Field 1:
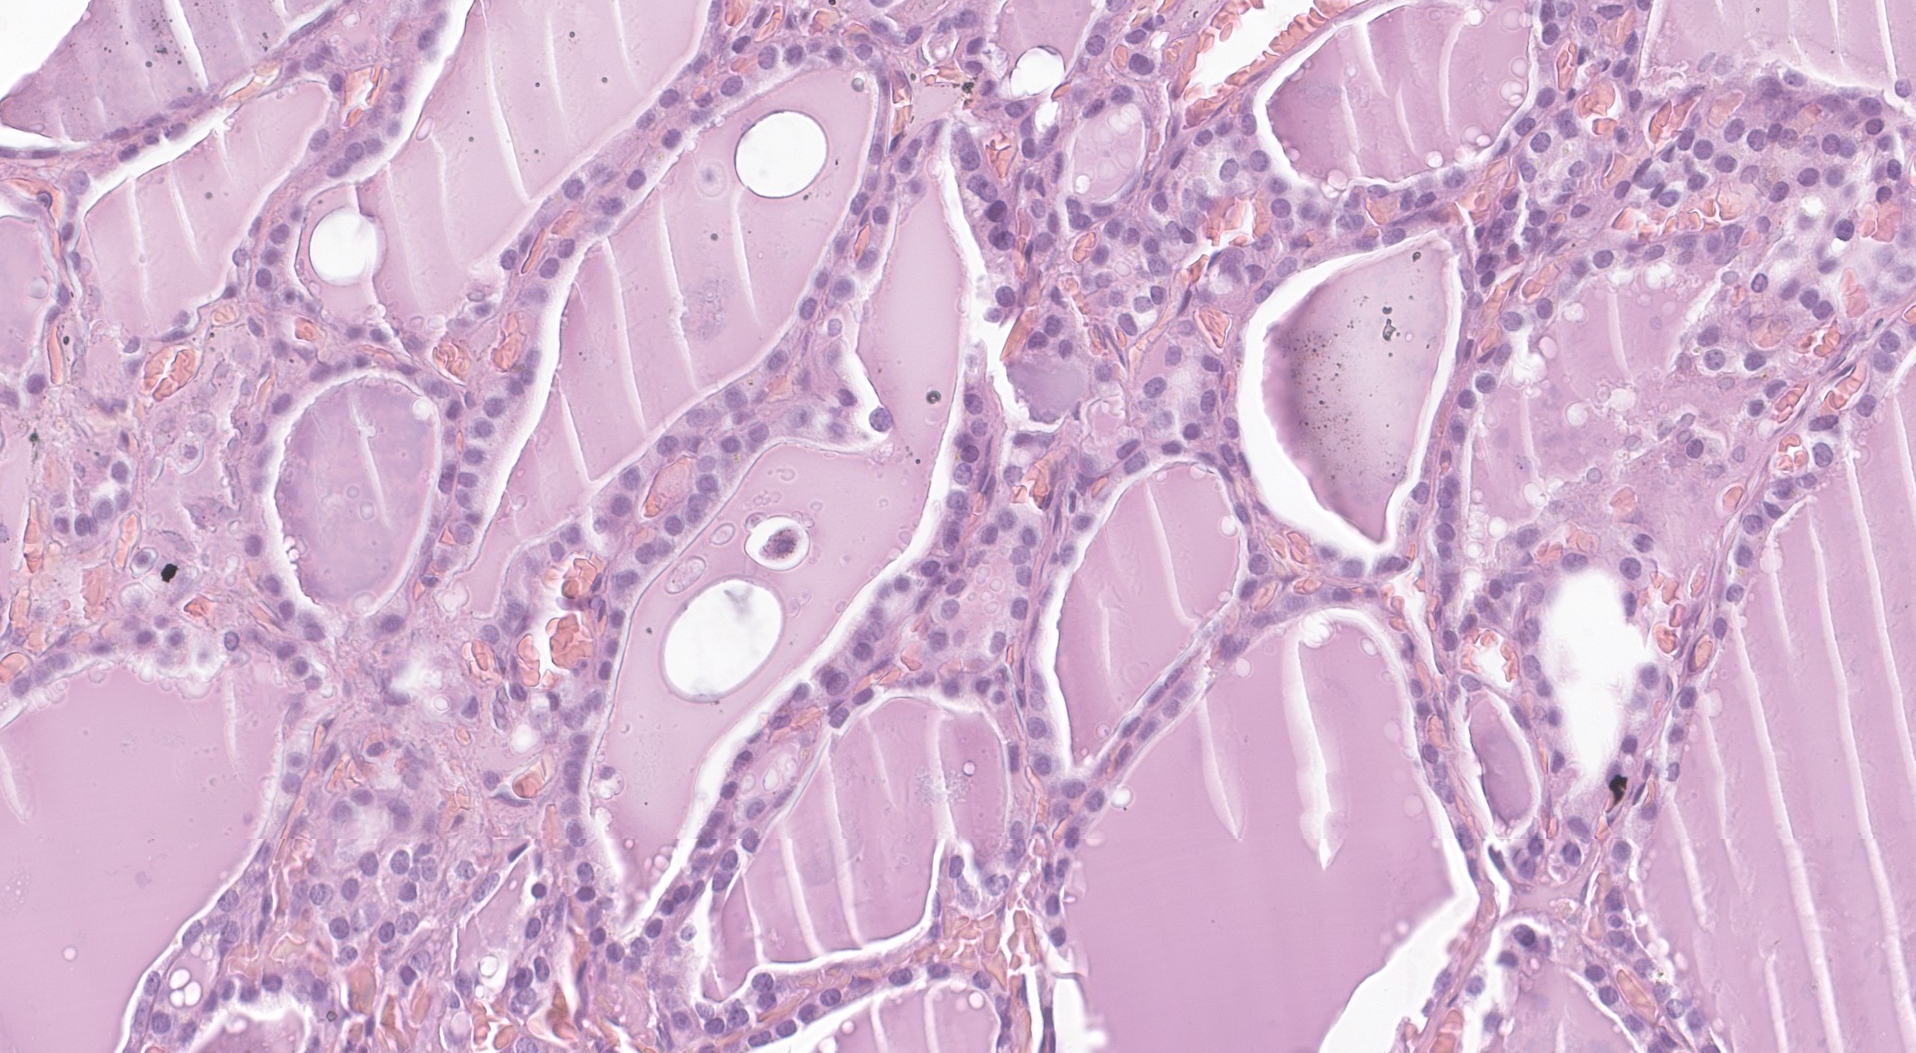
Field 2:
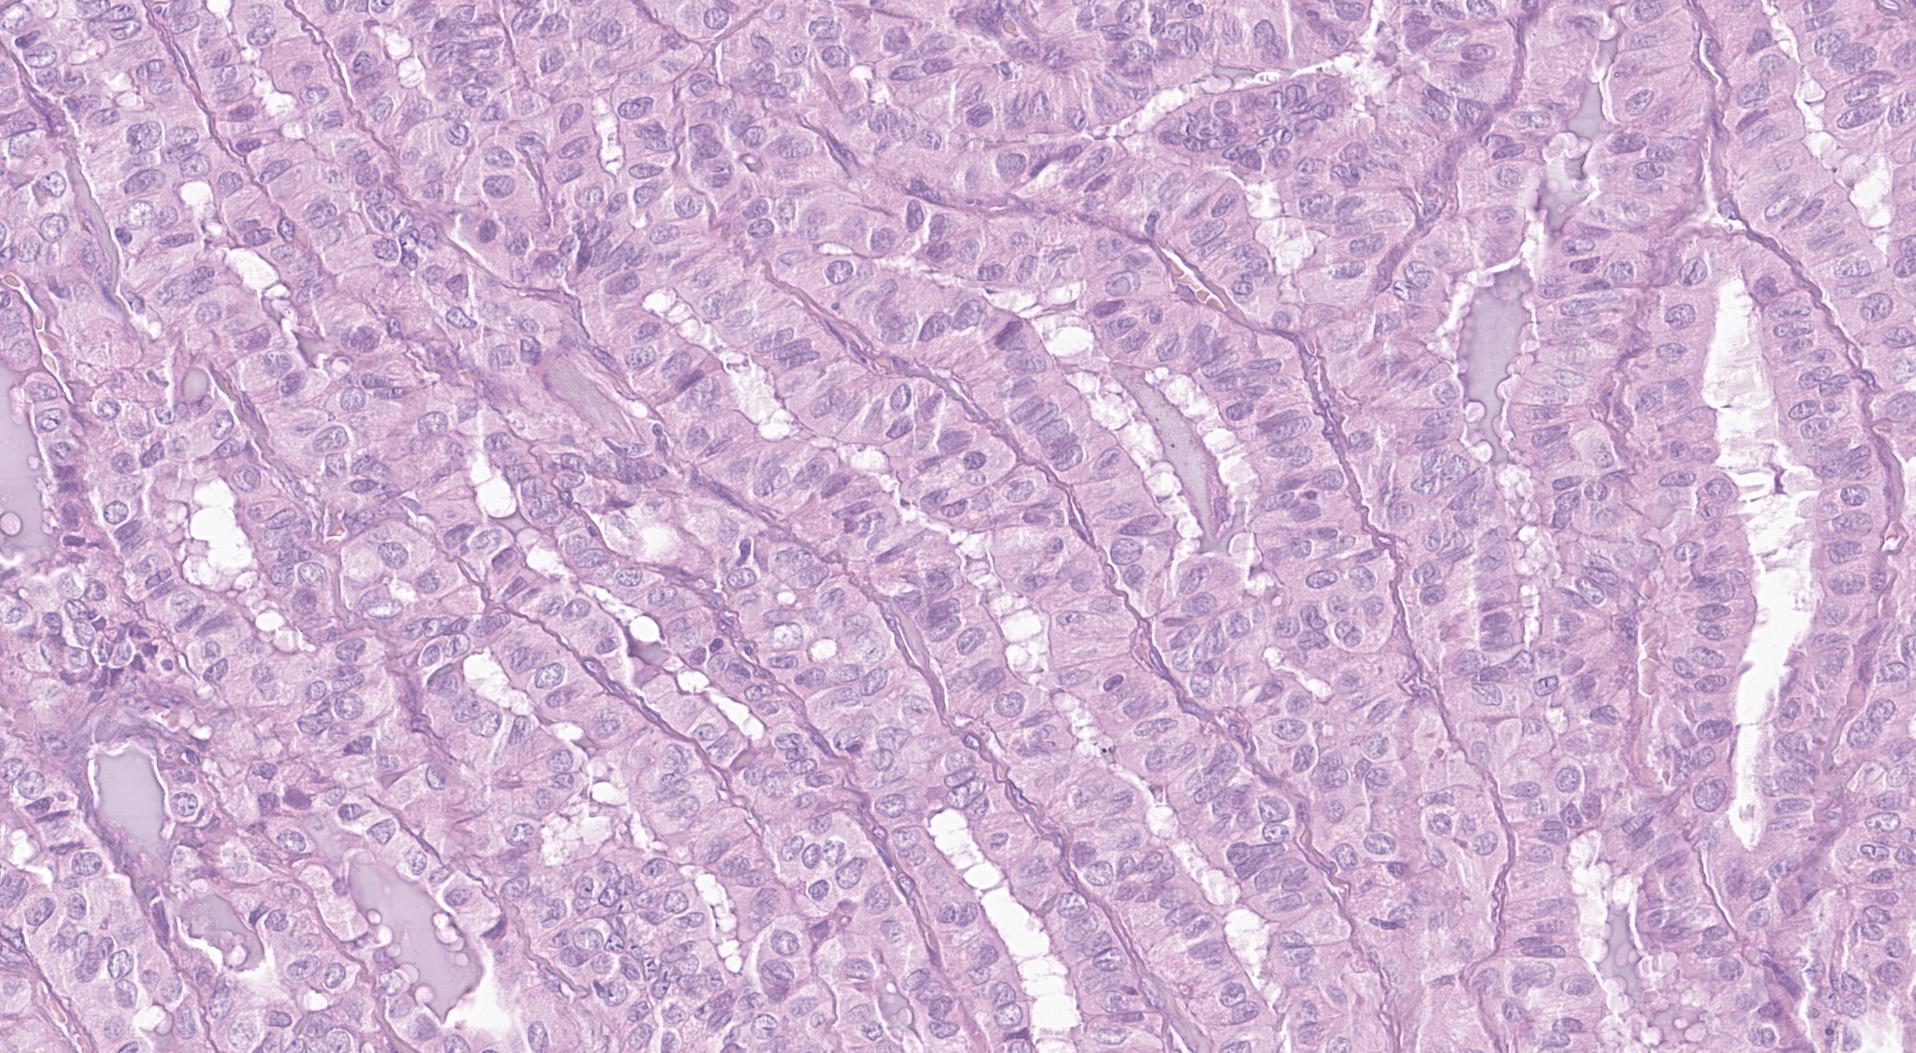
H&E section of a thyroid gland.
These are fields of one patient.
Field 1: no sign of papillary carcinoma.
Field 2: consistent with papillary carcinoma.